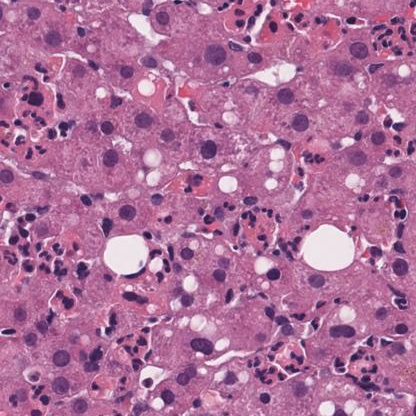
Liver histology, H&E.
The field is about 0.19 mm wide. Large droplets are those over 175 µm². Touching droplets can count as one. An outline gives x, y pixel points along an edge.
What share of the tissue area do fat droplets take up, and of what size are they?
About 5%.
A mix of large and small droplets: 2 large droplets (about 1.9% of the tissue) and about 50 small droplets.
The large droplets:
130,233 129,234 128,233 123,234 122,233 117,235 113,238 106,249 105,260 109,267 114,272 117,273 121,272 122,273 128,271 131,272 139,269 142,266 146,257 146,247 144,243 137,236
316,225 311,230 305,244 305,257 307,261 321,272 339,270 348,266 354,259 354,250 346,233 335,225 327,222